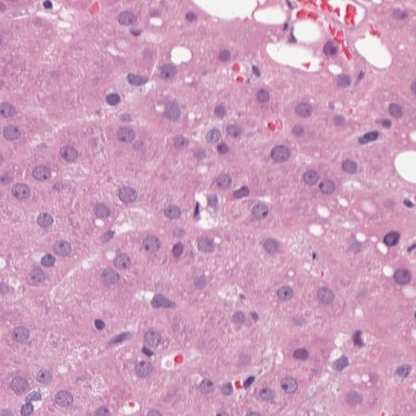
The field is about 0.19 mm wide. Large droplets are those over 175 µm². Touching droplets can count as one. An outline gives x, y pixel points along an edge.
Liver histology, H&E.
Steatosis: about 1.8% of the tissue area
Pattern: only small droplets
Droplets: about 20 small droplets